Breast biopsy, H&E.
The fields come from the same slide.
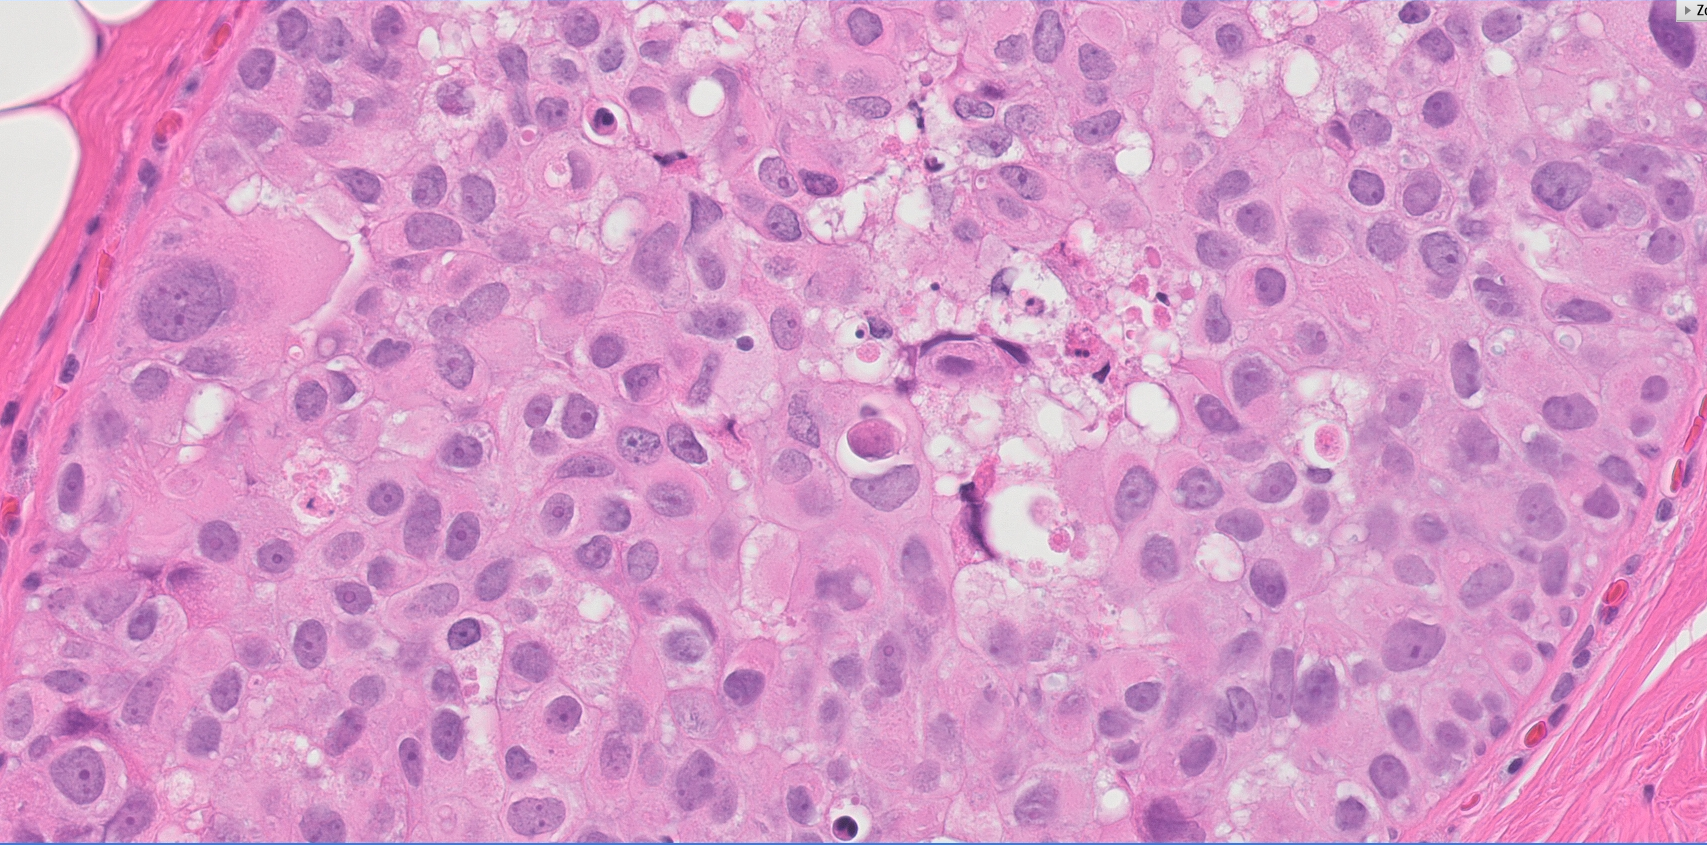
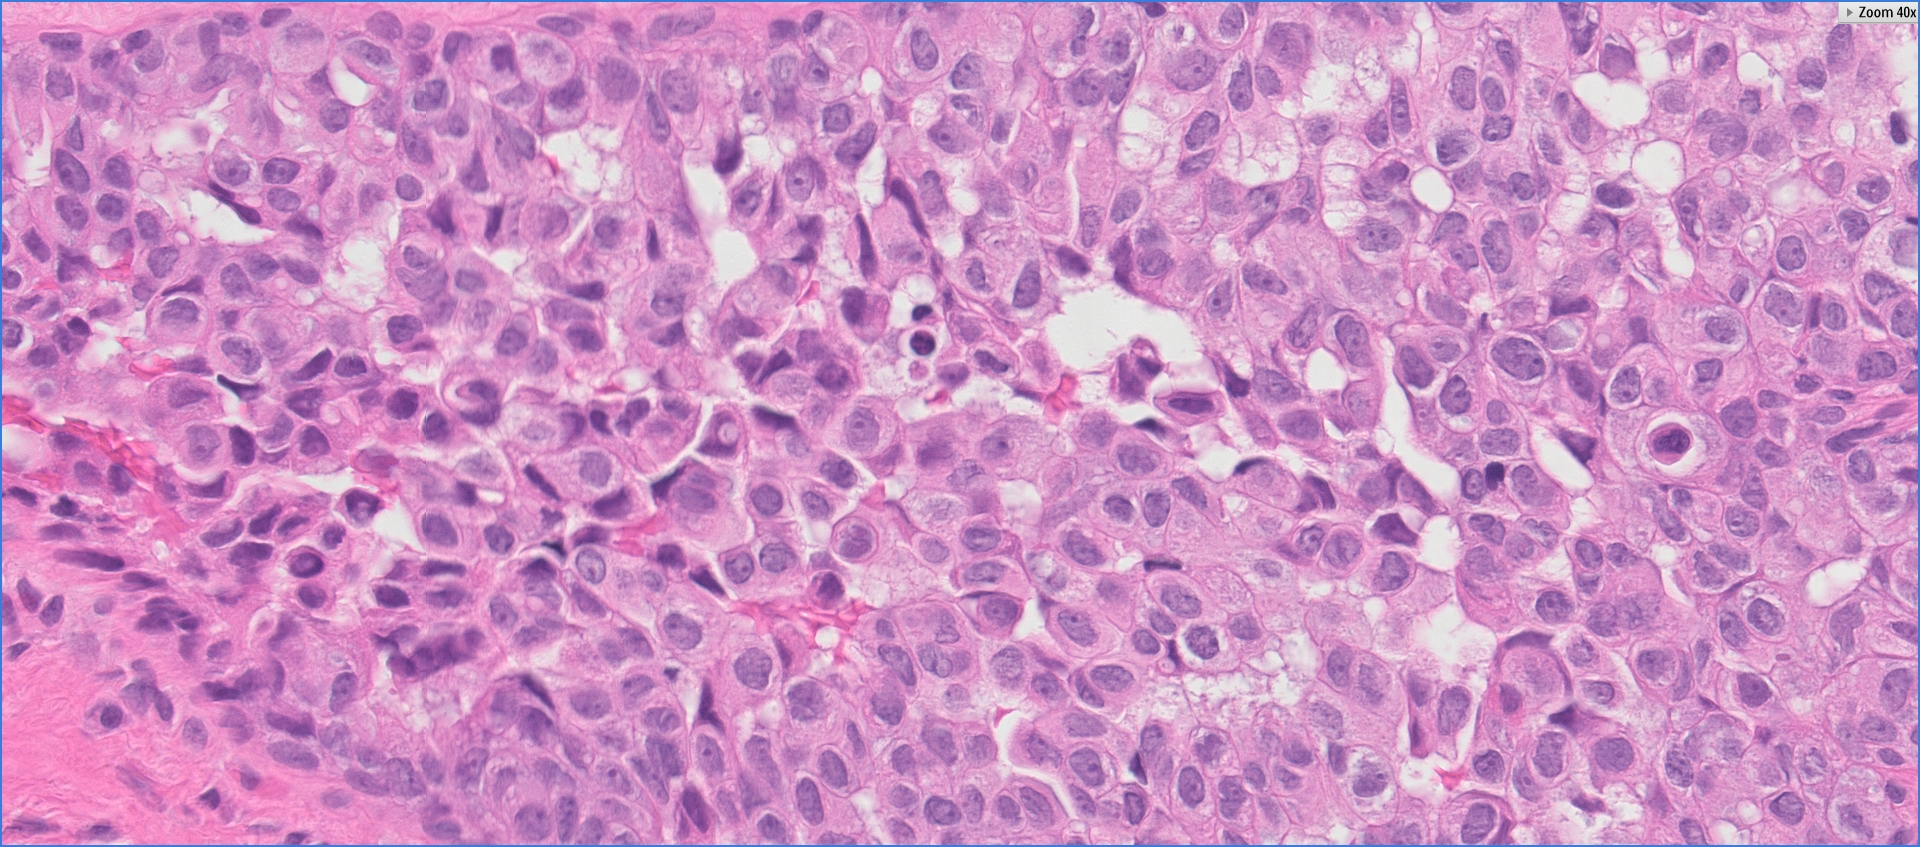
The findings are those of ductal carcinoma in situ, intermediate grade.